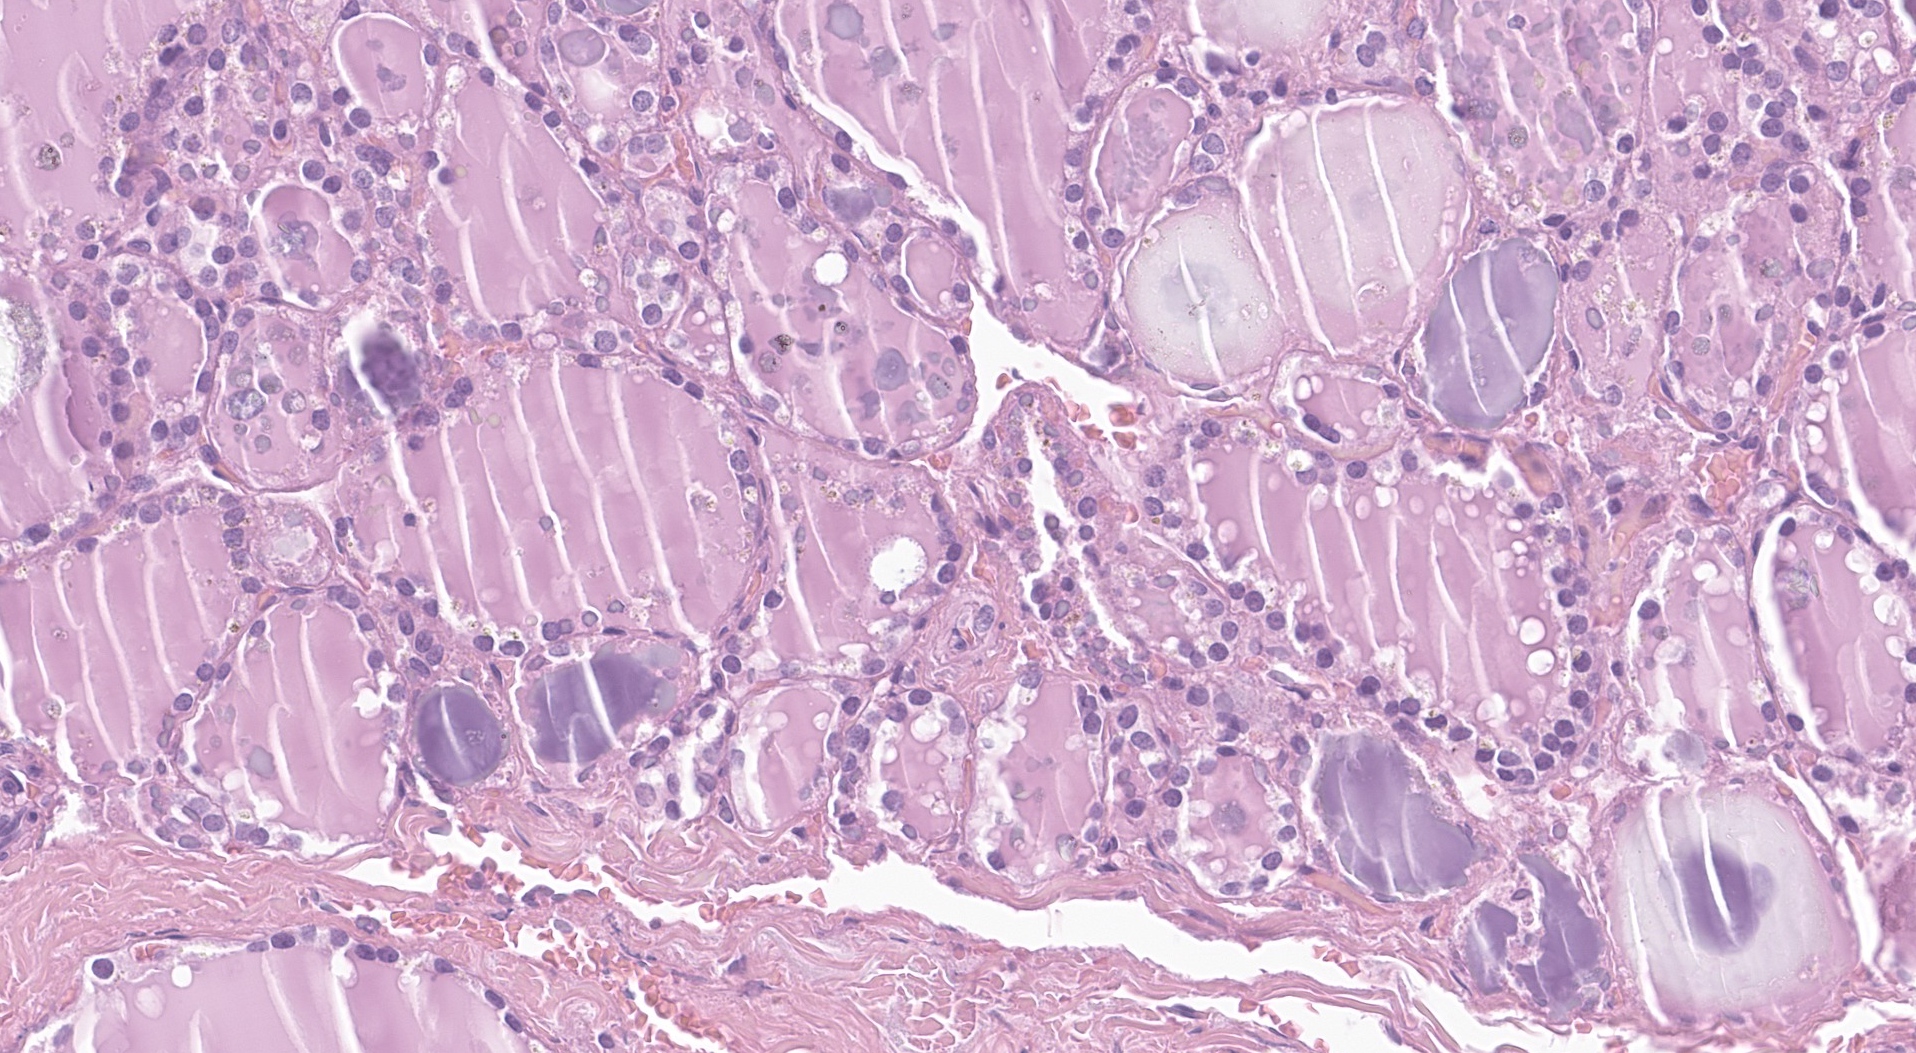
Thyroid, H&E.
Findings: thyroid tissue without features of papillary carcinoma.